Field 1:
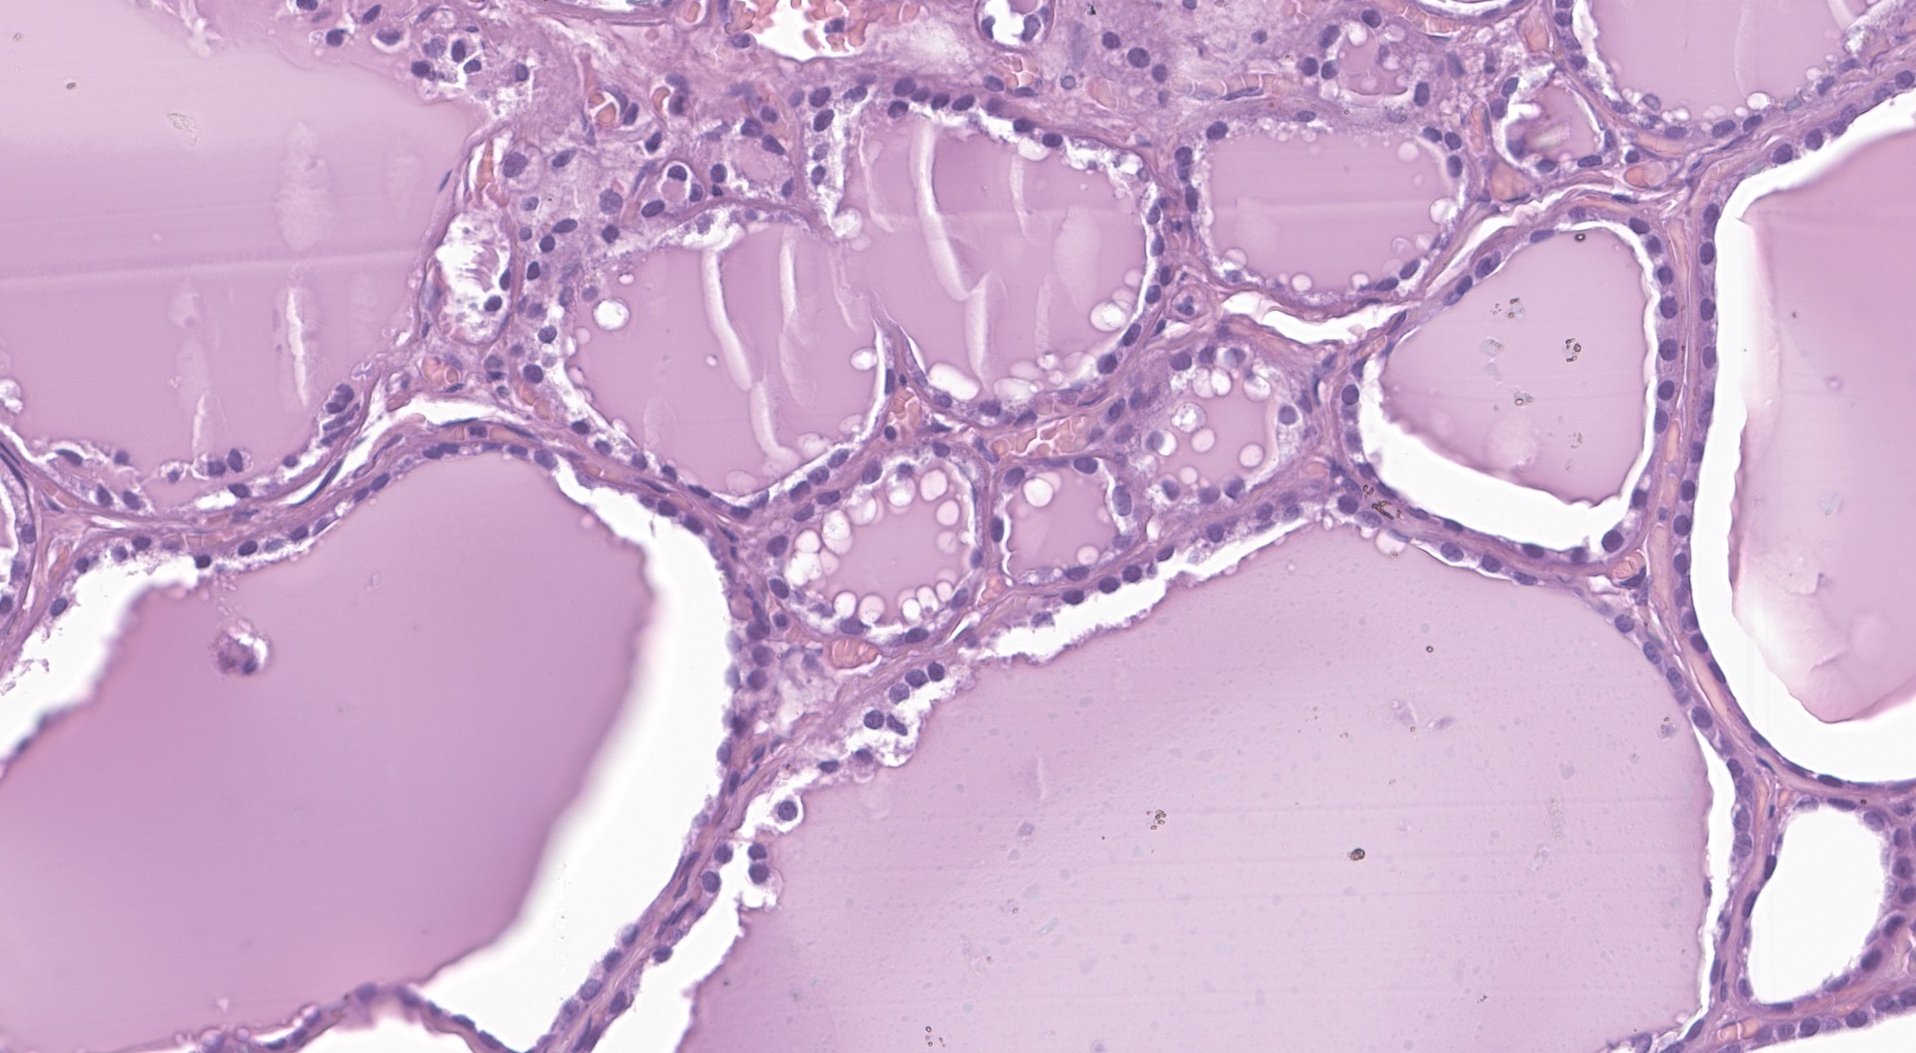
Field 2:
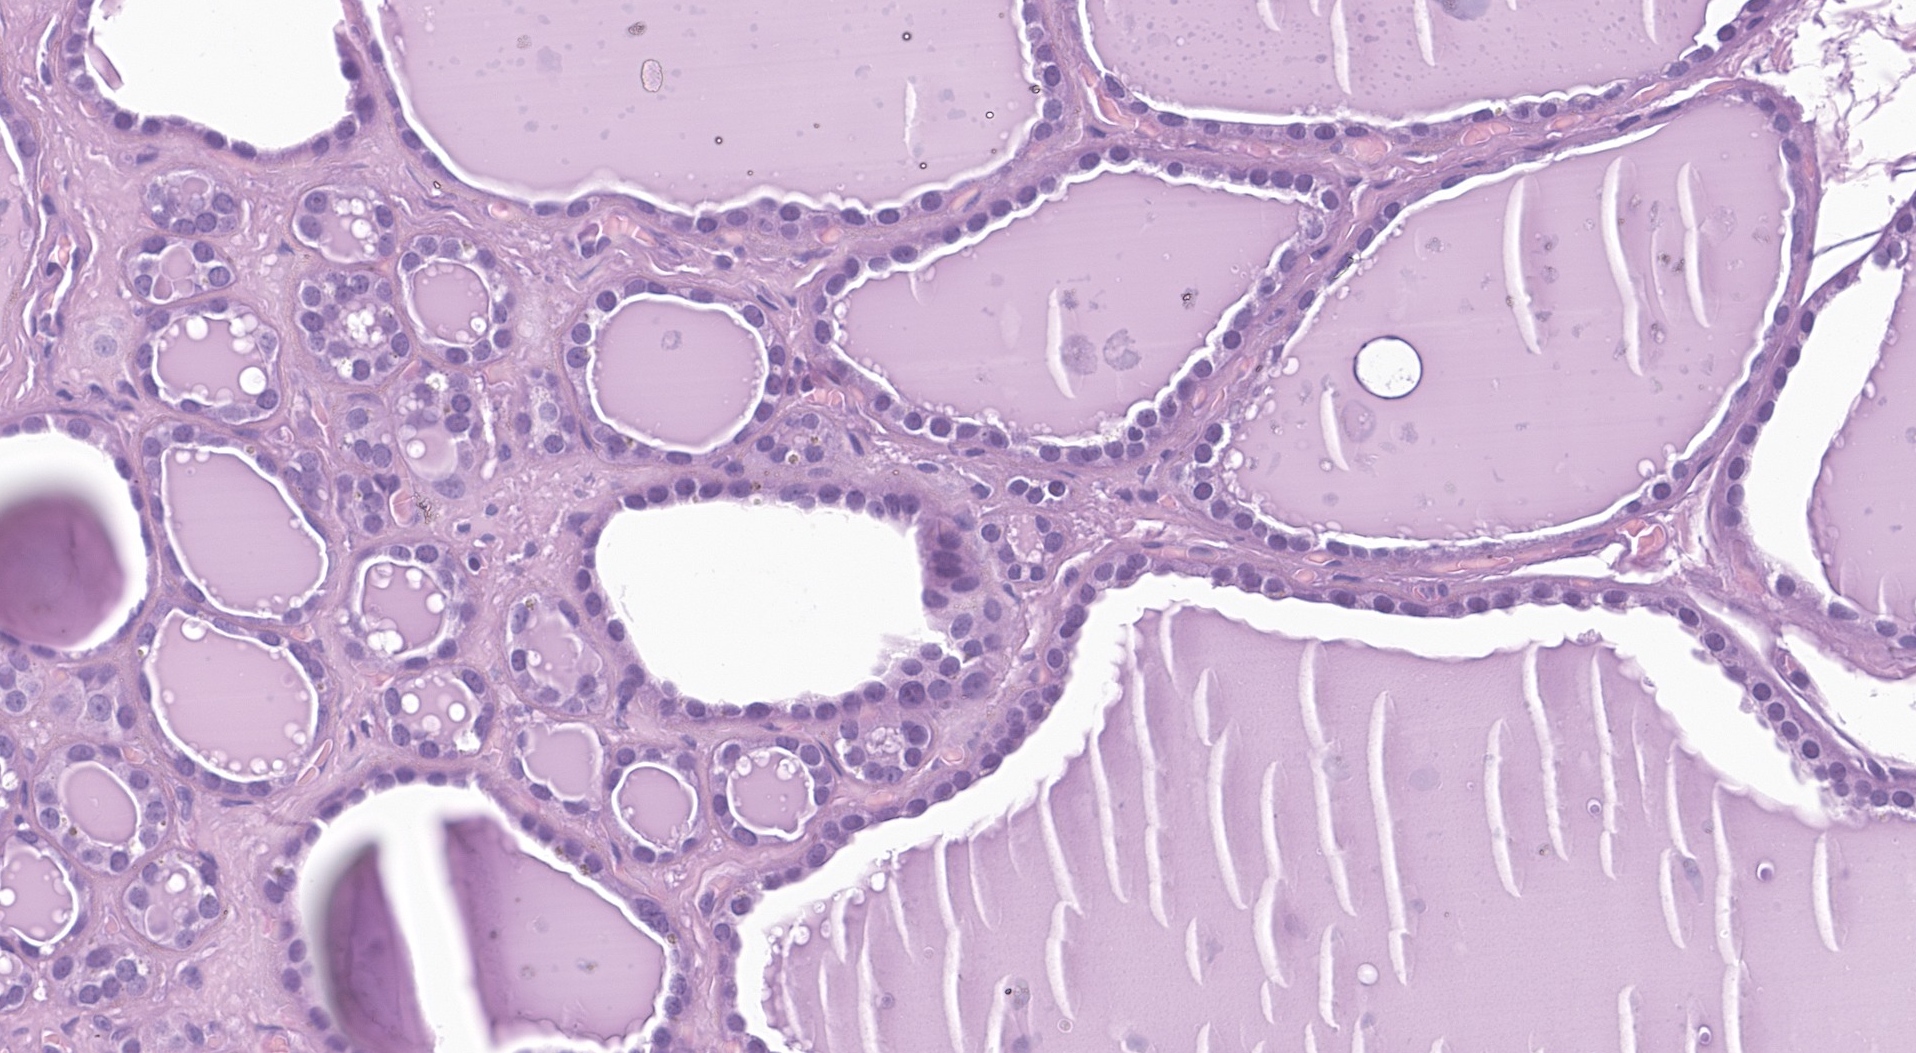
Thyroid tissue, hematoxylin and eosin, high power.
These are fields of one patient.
Microscopy: no features of papillary thyroid carcinoma.